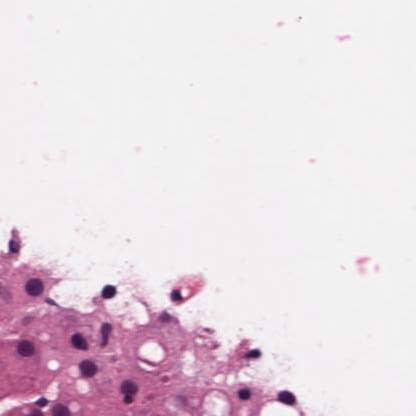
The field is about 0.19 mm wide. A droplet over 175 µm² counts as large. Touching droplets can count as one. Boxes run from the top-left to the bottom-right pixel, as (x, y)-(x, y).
Liver biopsy taken to judge a graft for transplant, hematoxylin and eosin.
Steatosis: about 6% of the tissue area
Pattern: only small droplets
Droplets: 11 small fat droplets